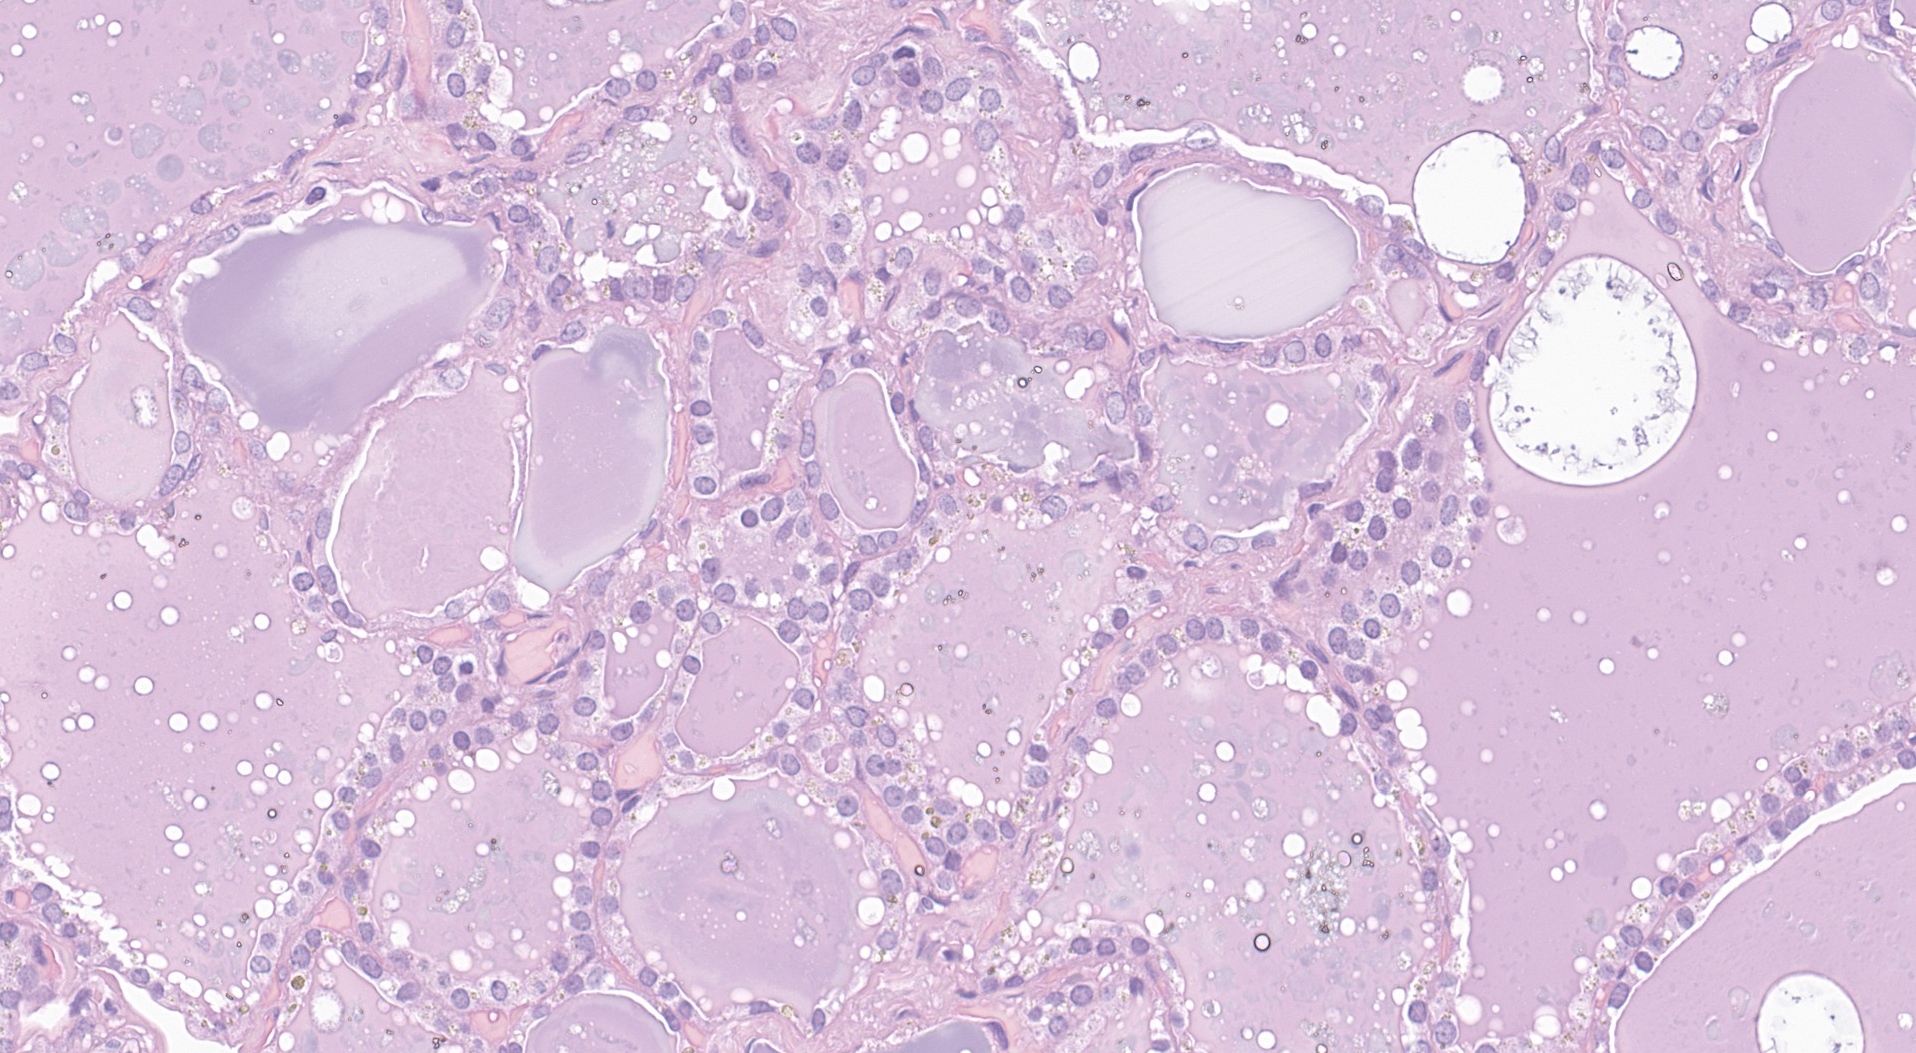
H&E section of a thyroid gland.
There are no features of papillary thyroid carcinoma.